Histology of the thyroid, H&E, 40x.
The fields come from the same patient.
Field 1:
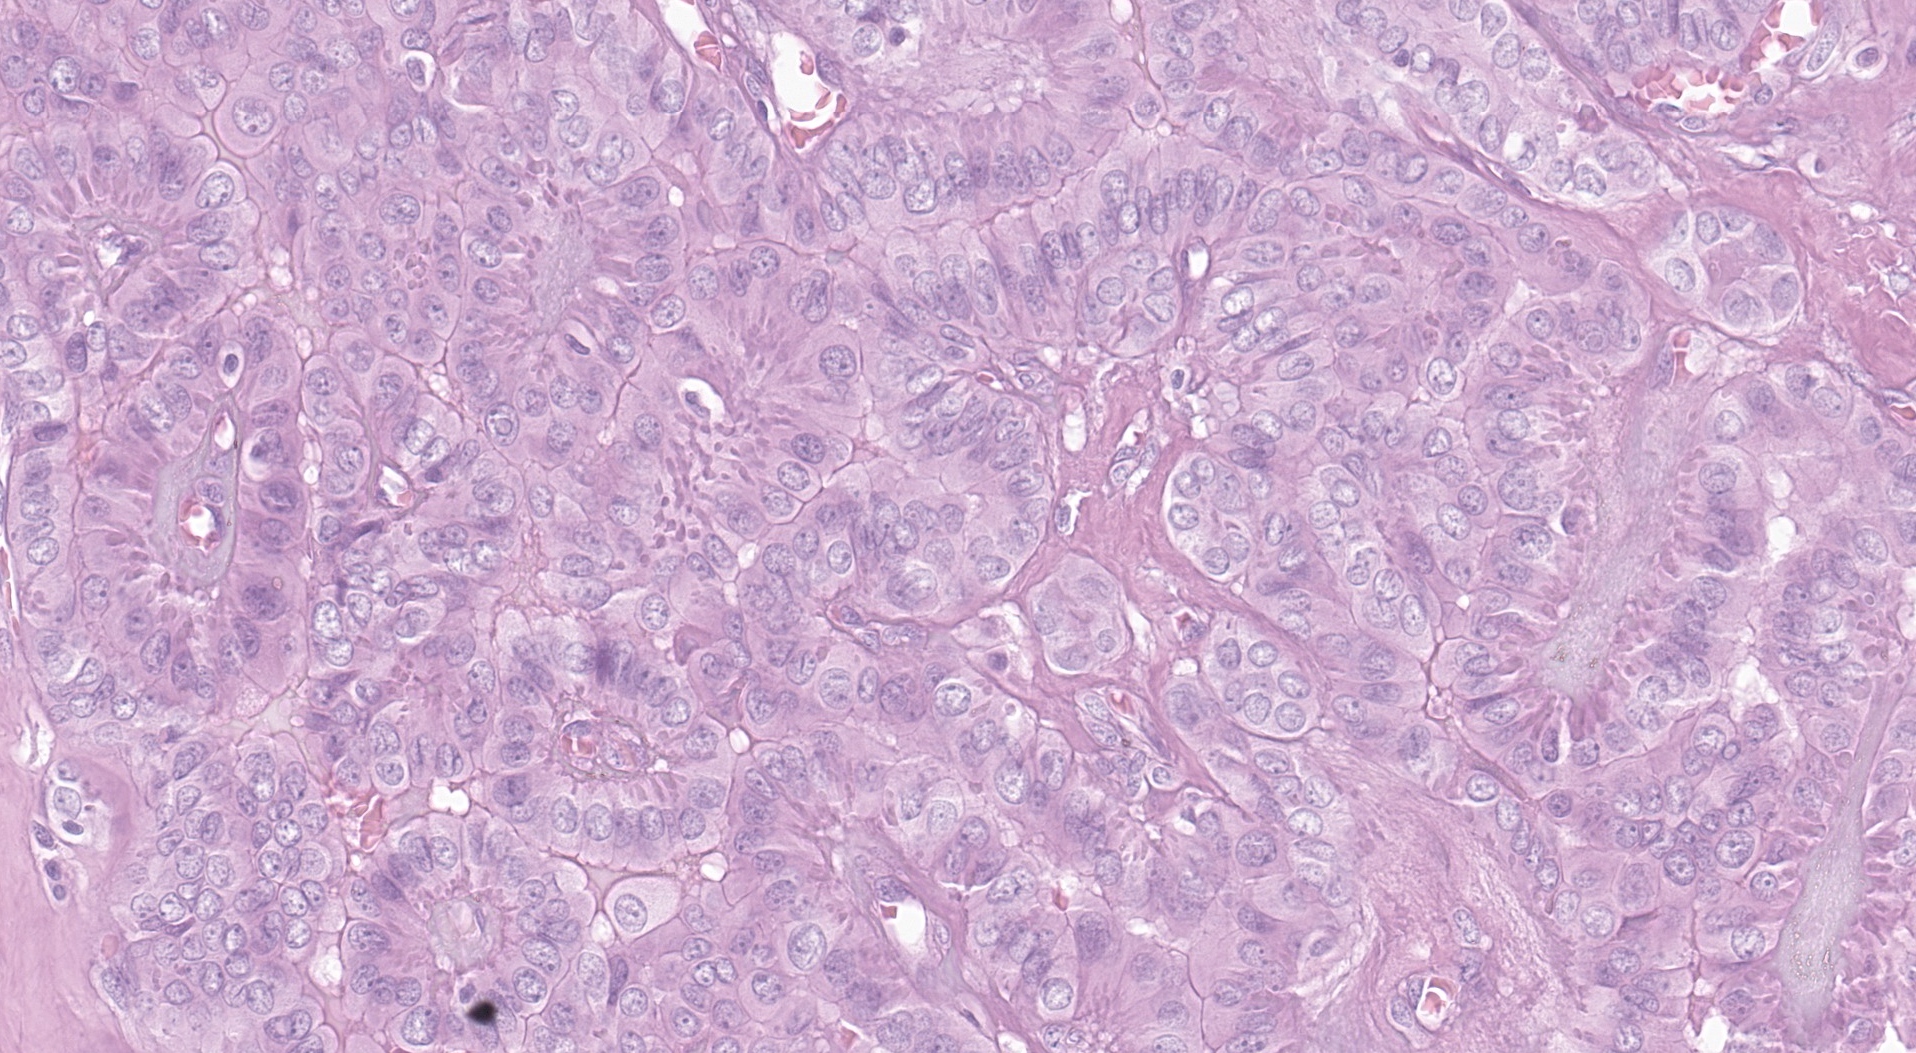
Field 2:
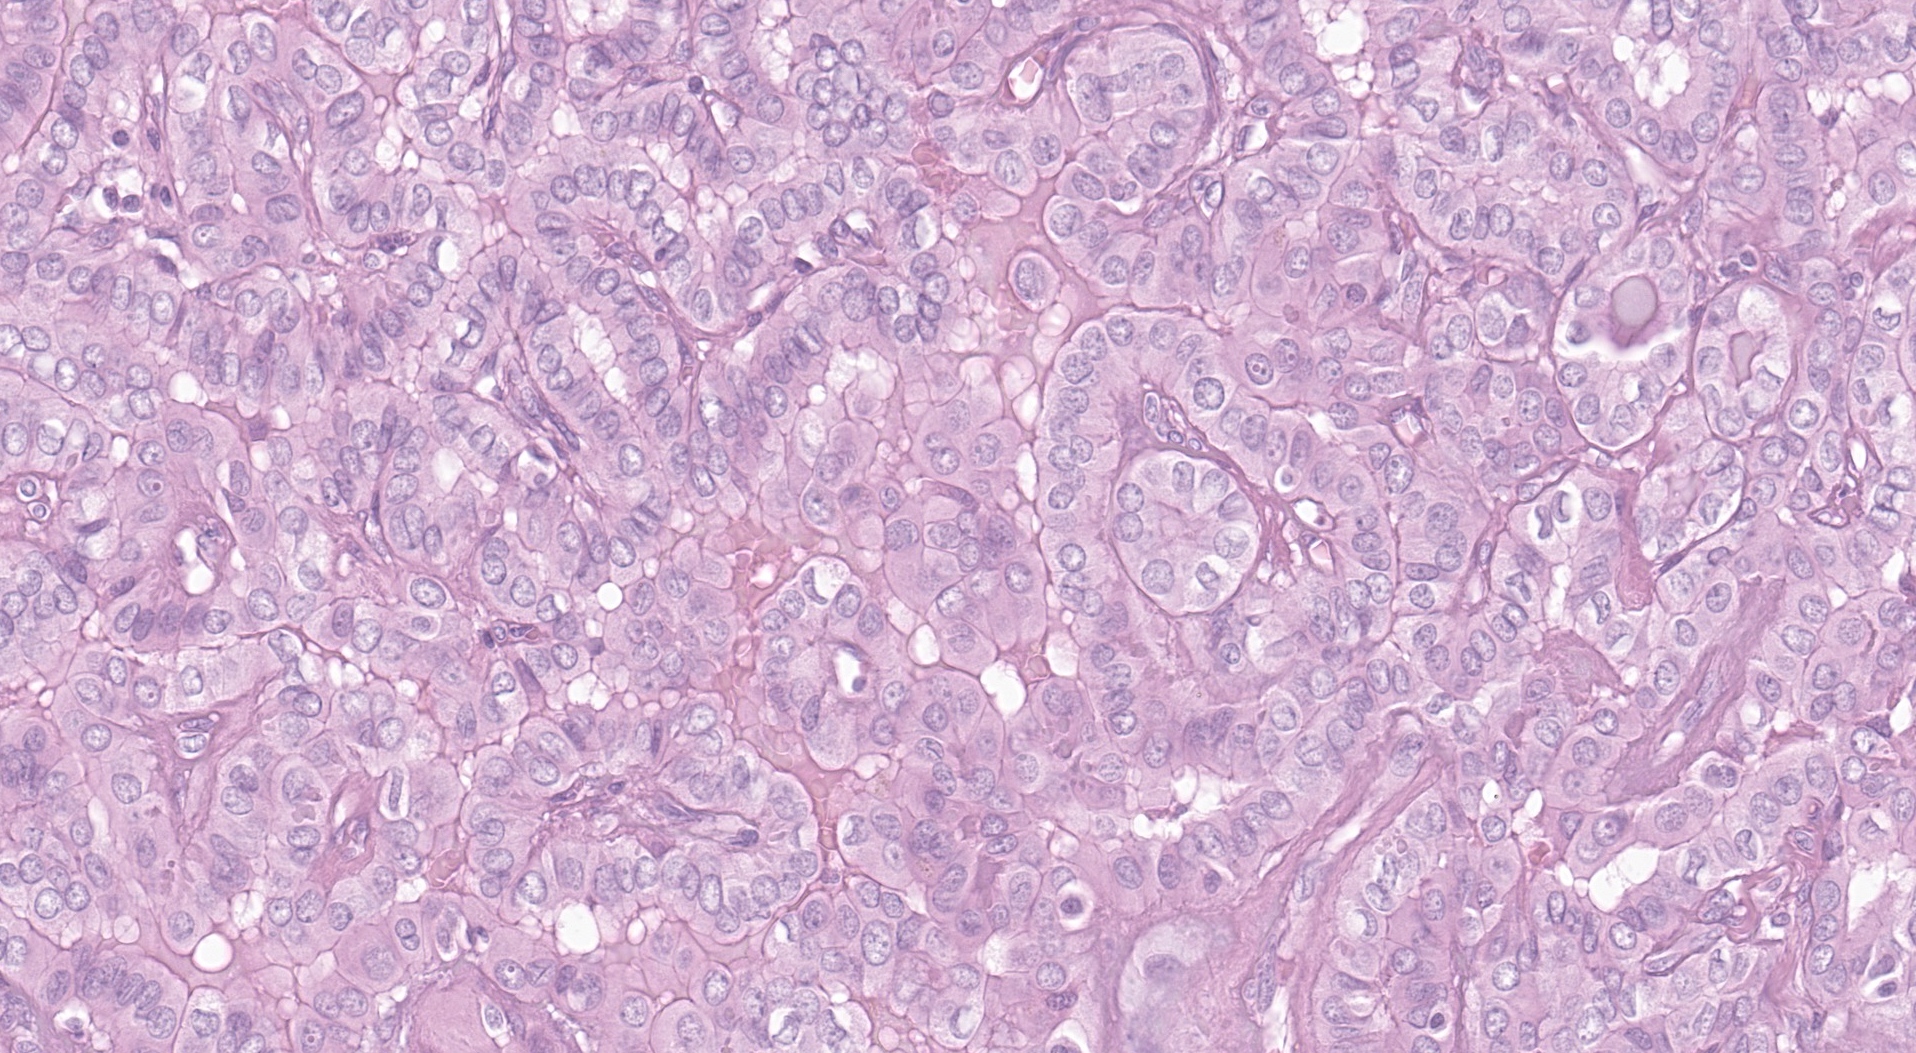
Impression: features of papillary thyroid carcinoma.